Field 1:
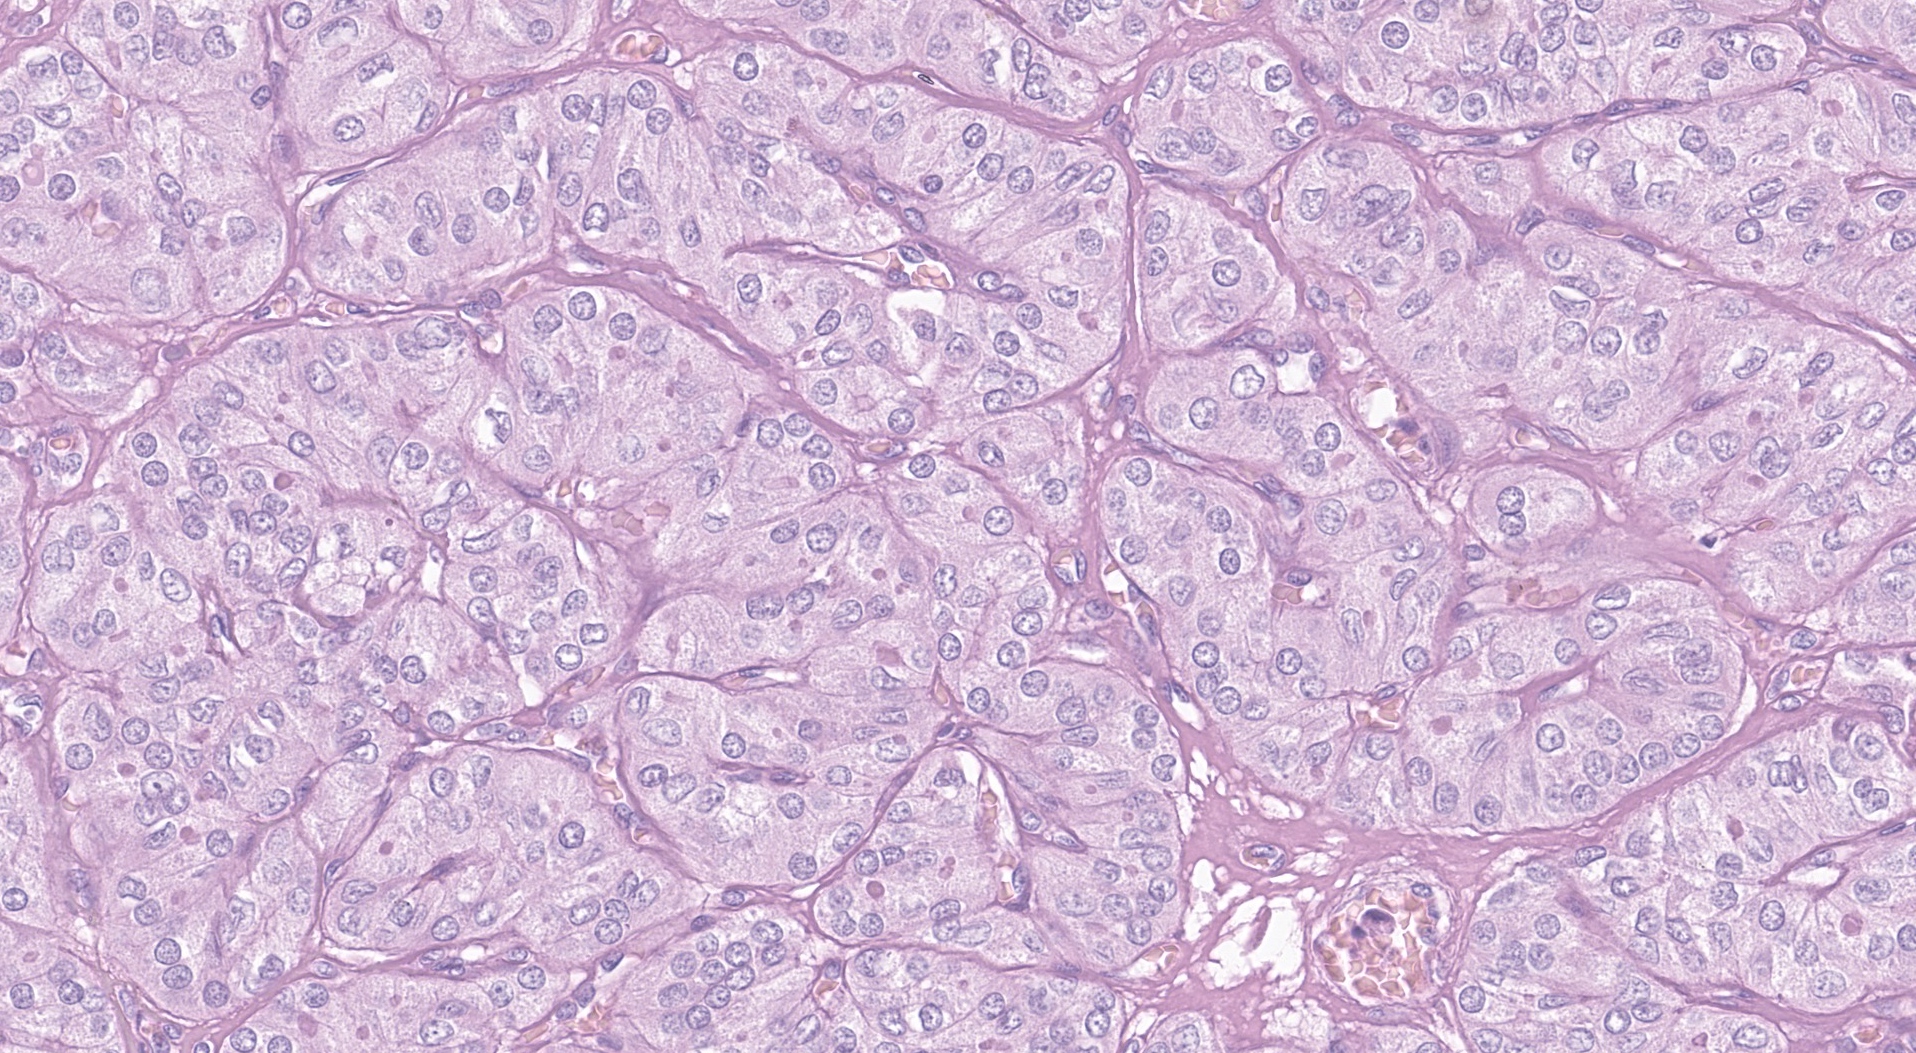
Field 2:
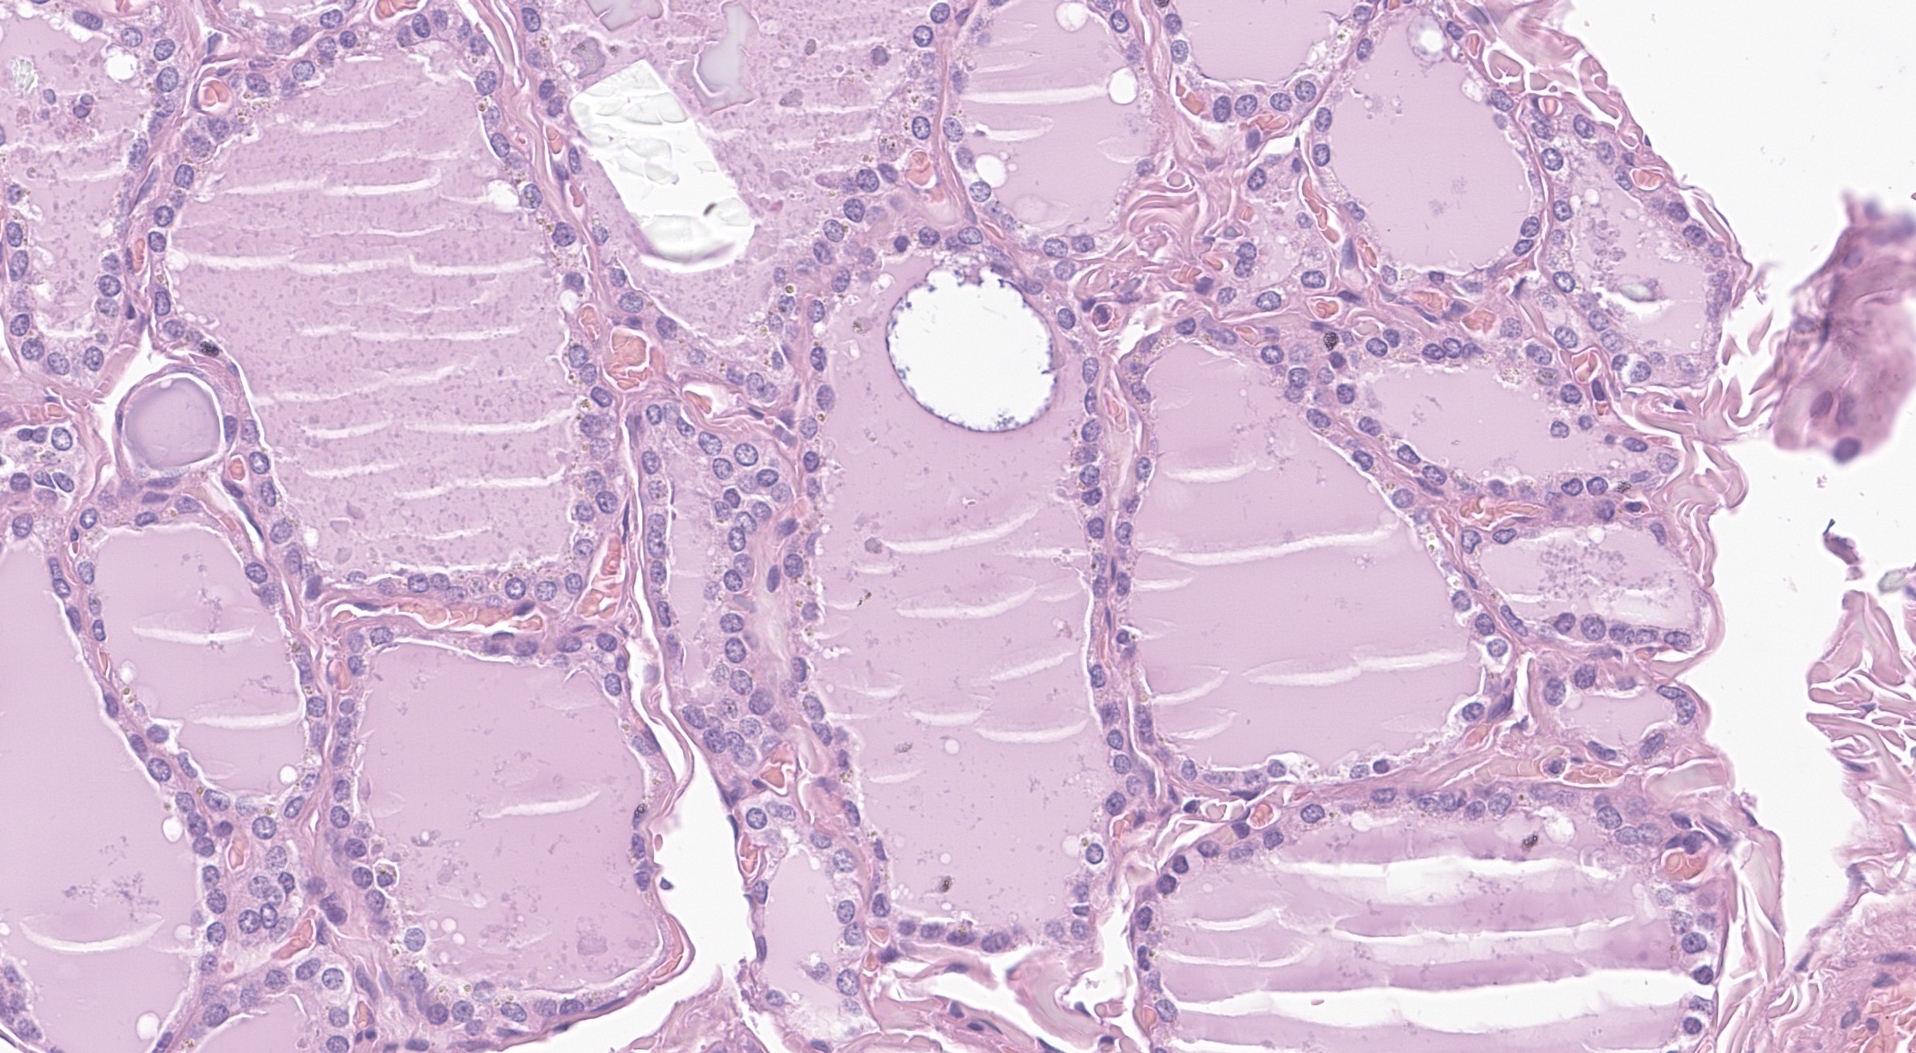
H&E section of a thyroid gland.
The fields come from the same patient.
Field 1: features of papillary thyroid carcinoma.
Field 2: no features of papillary thyroid carcinoma.